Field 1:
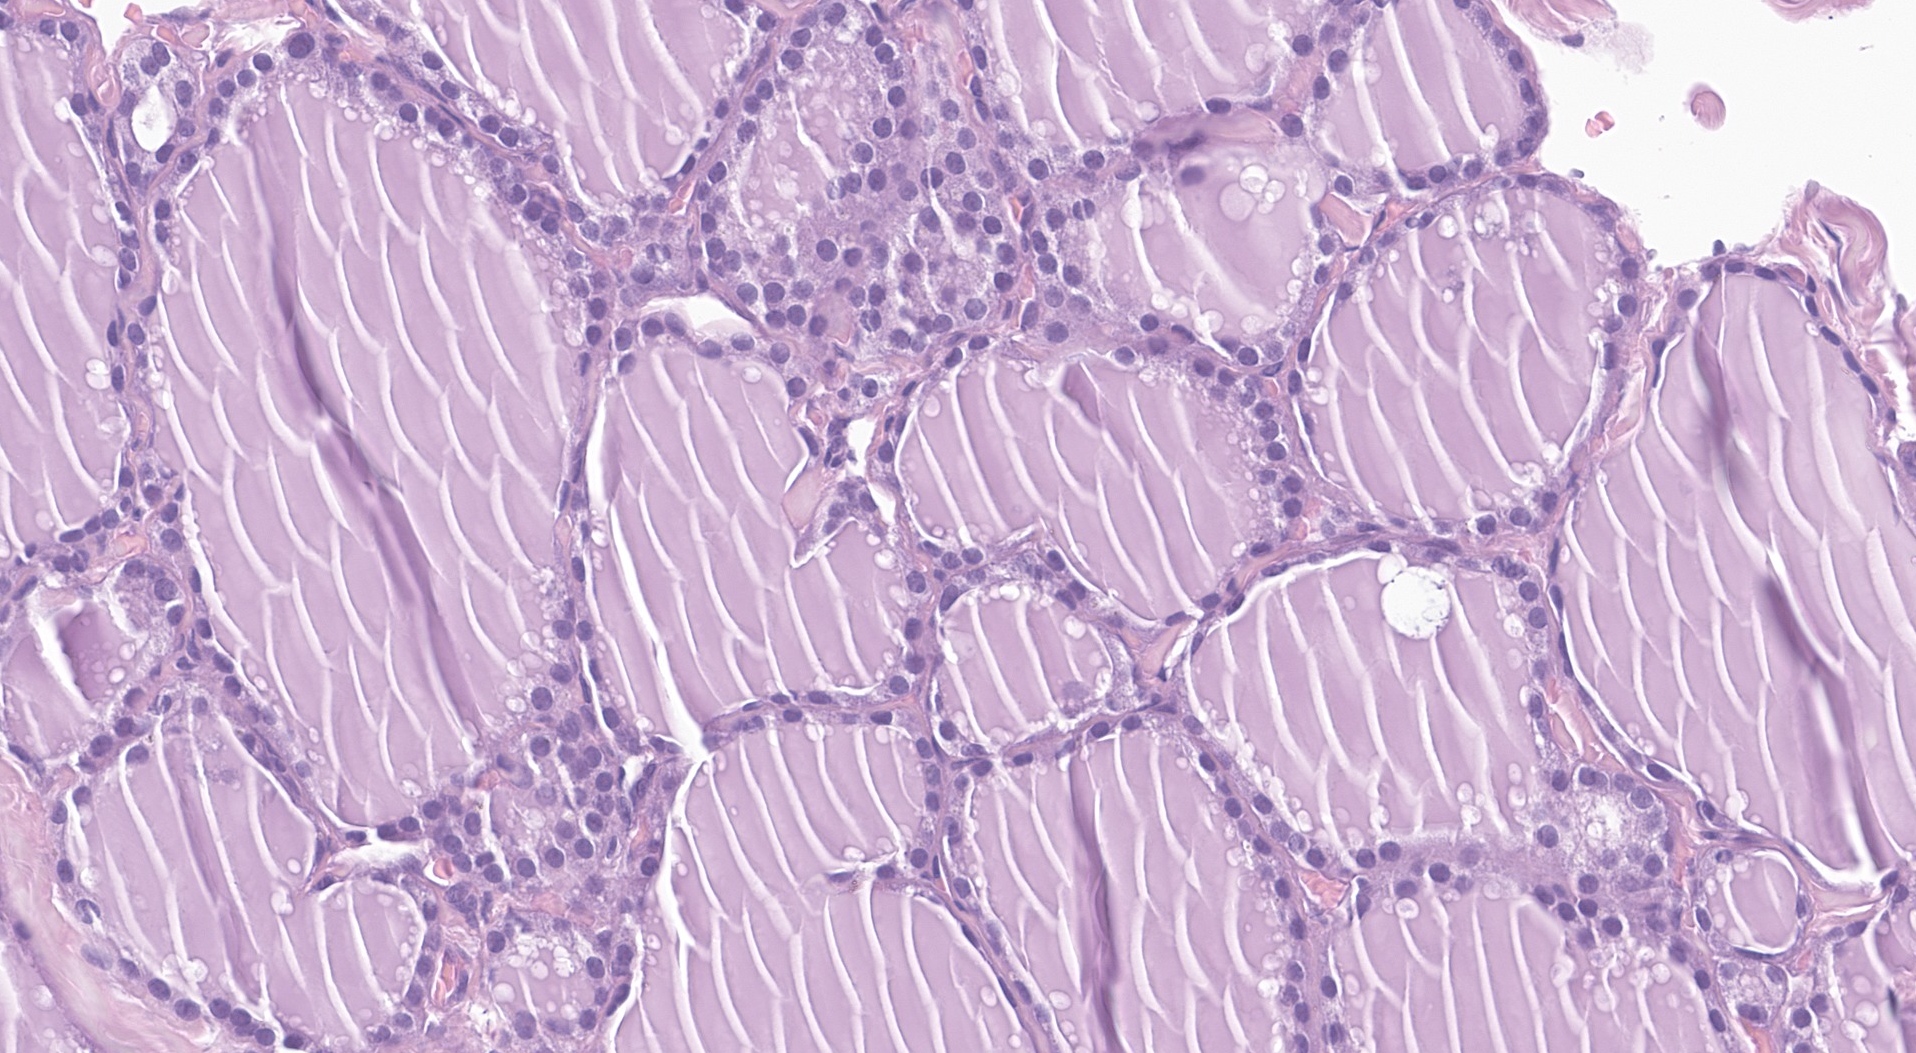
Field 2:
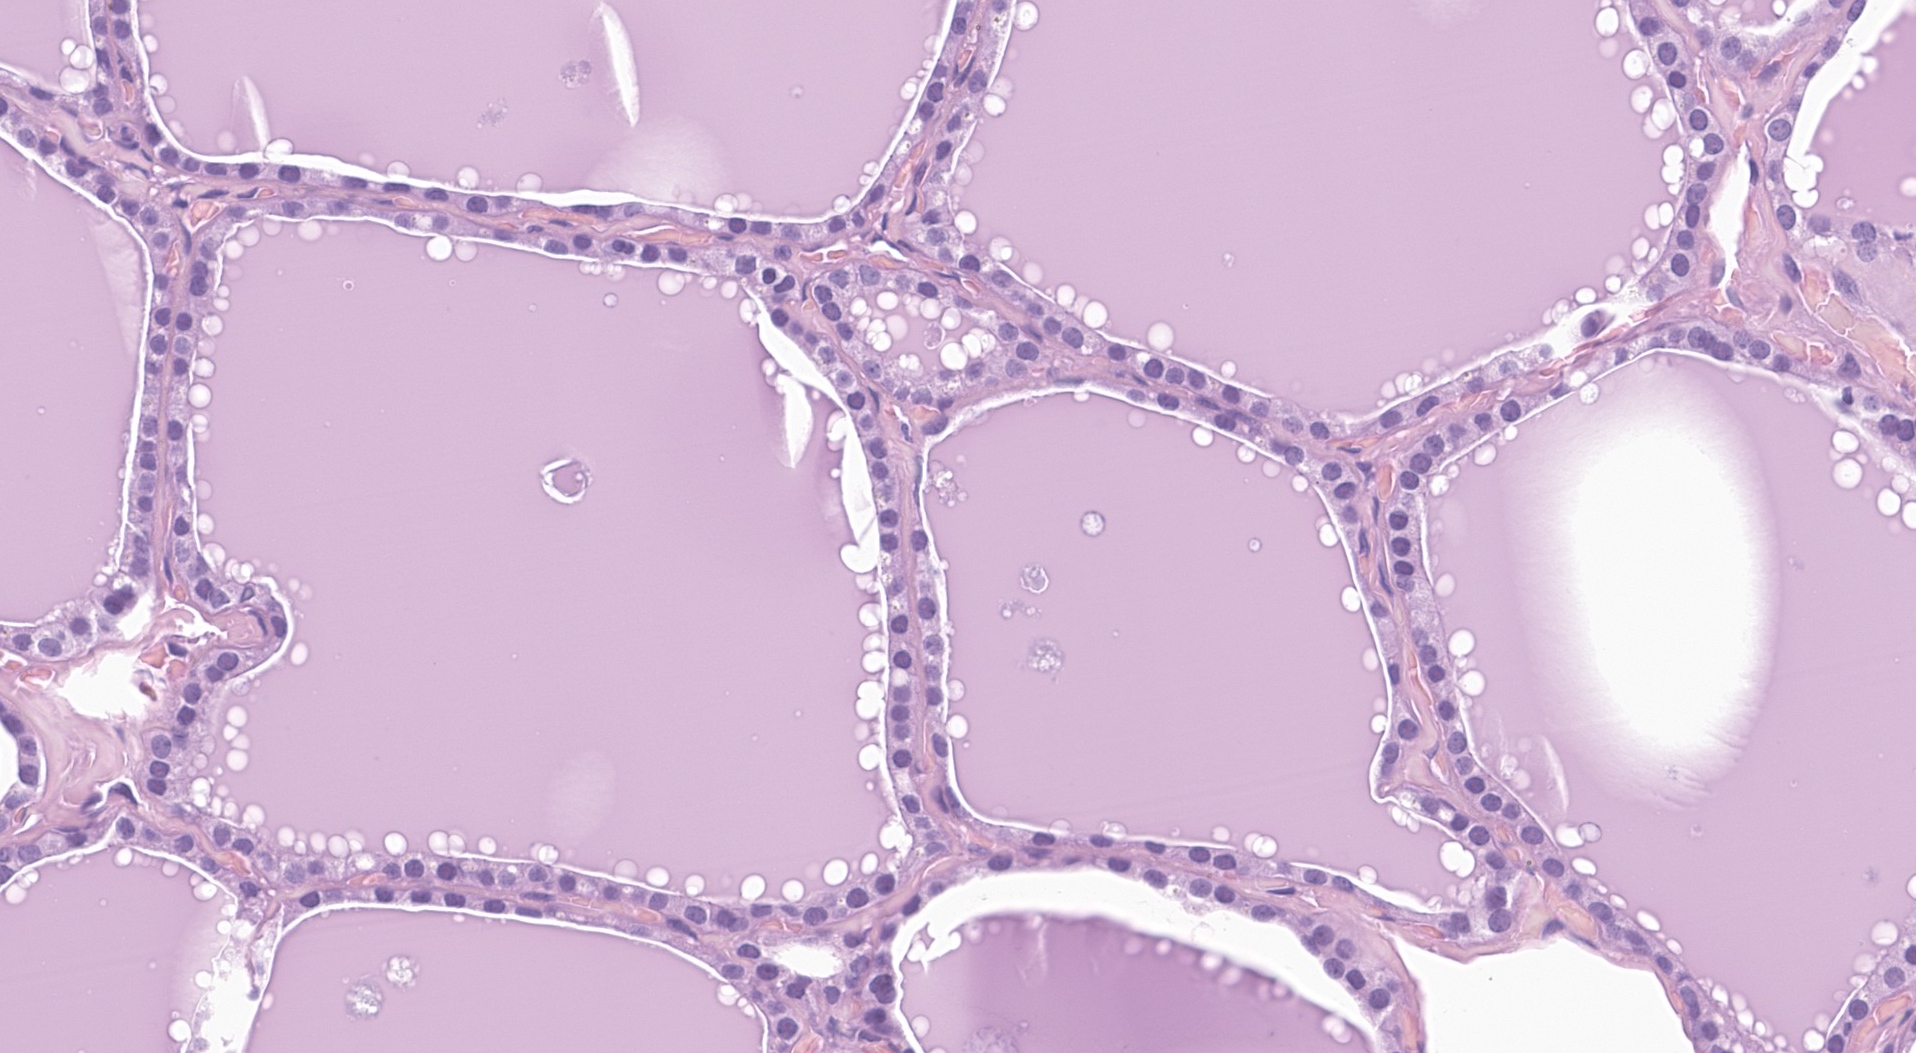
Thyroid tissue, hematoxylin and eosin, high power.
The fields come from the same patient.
There are no features of papillary thyroid carcinoma.